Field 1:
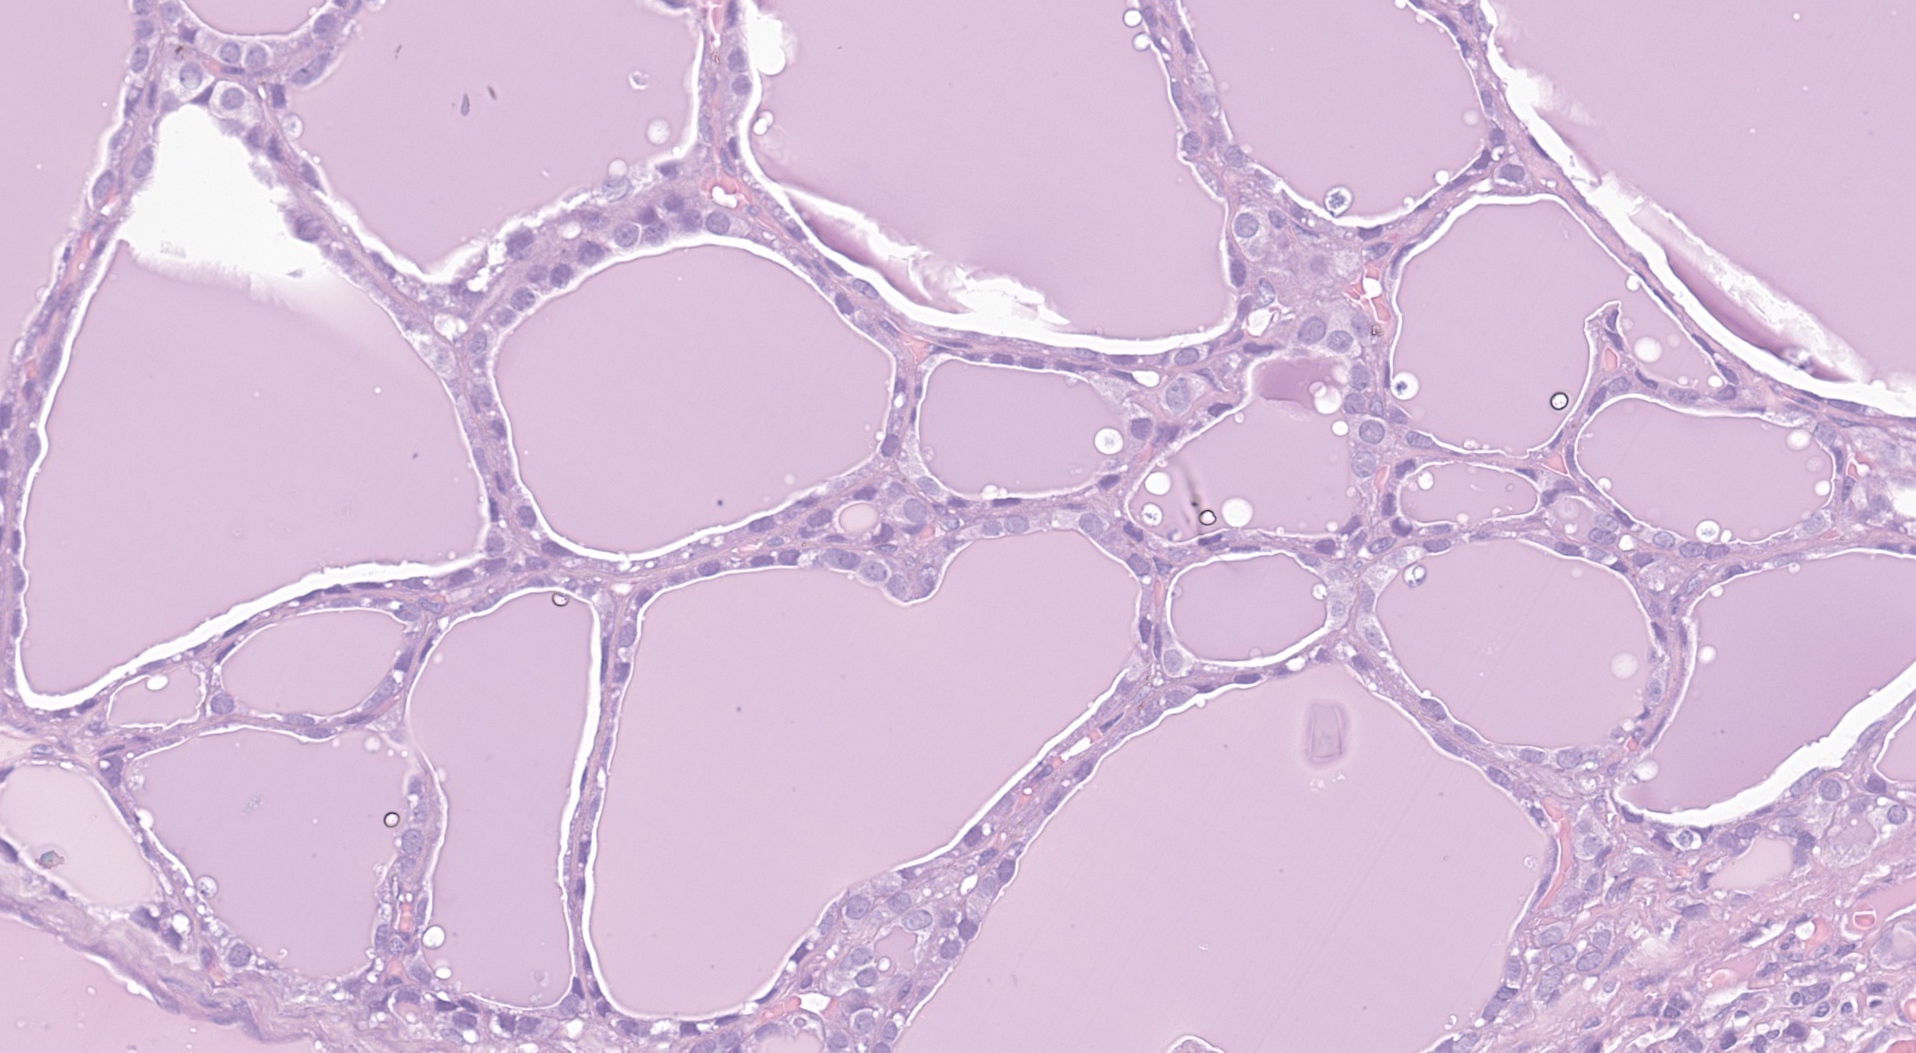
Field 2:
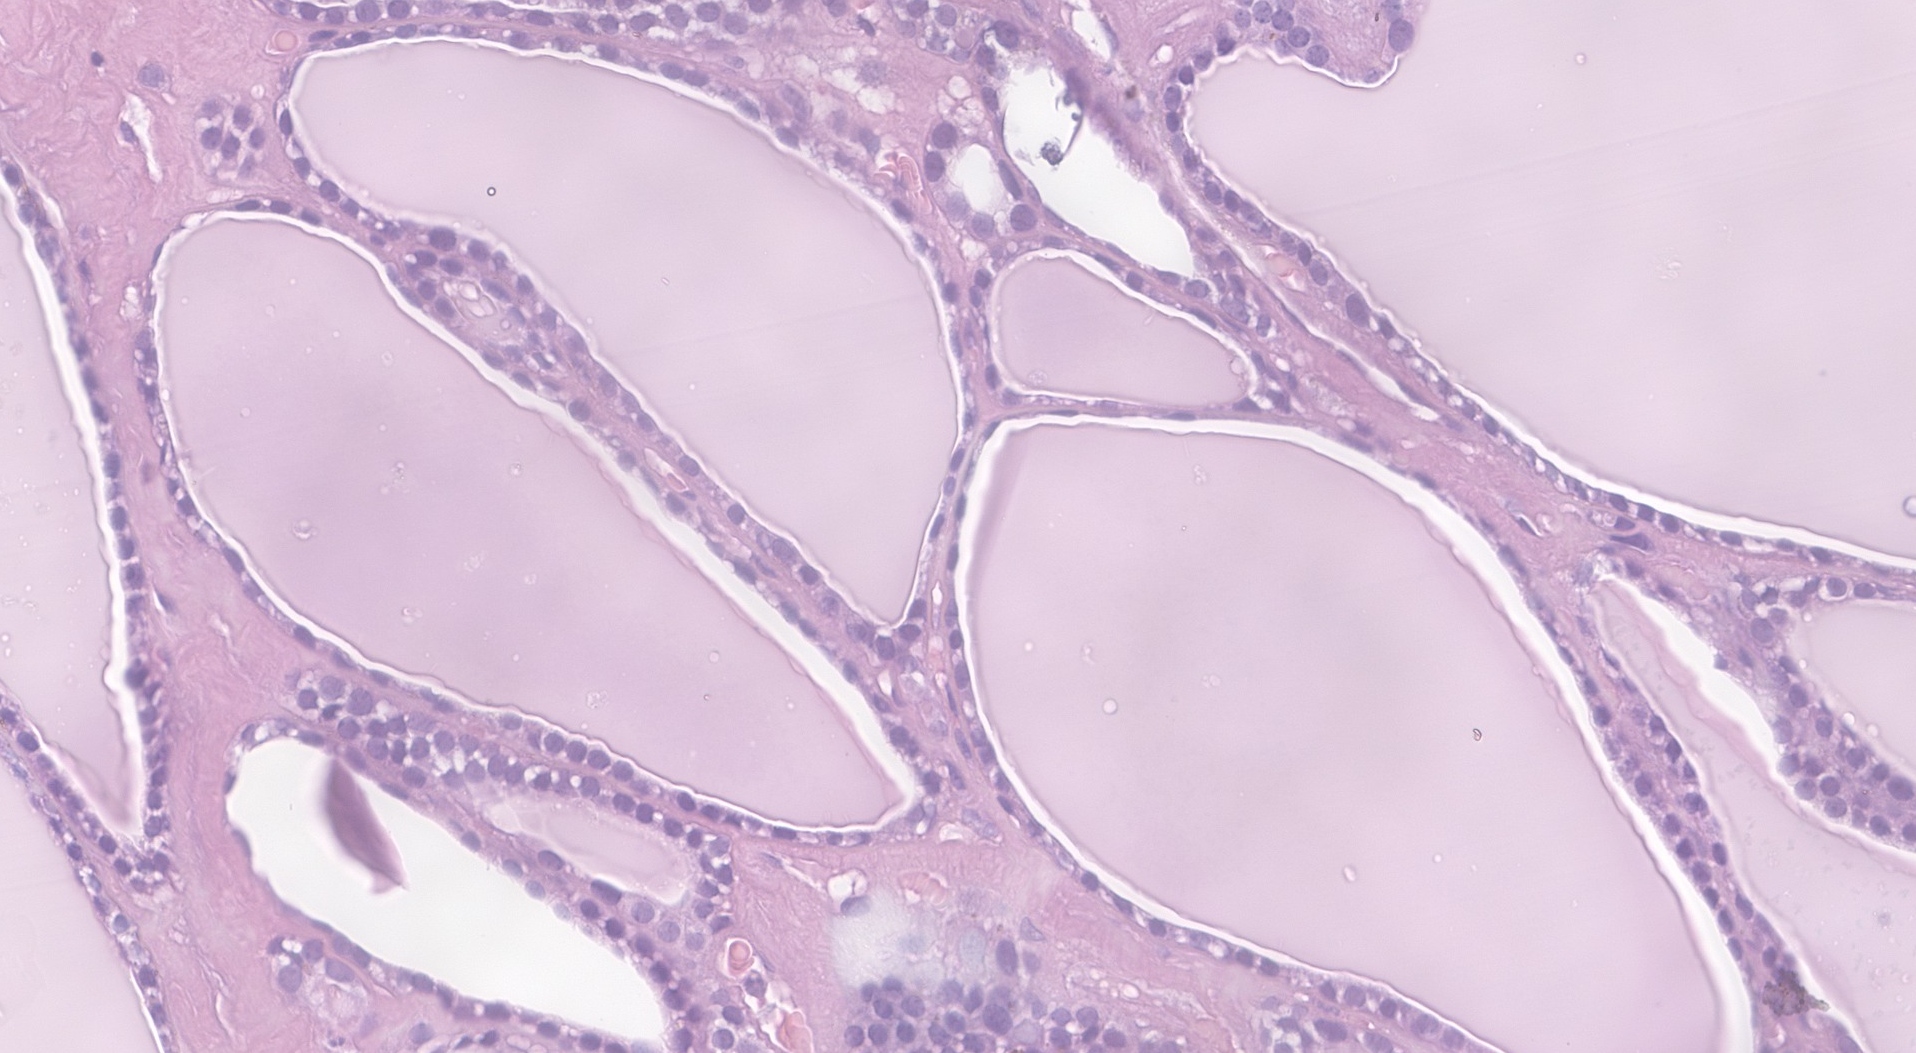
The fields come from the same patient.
Thyroid tissue, hematoxylin and eosin, high power.
Findings: no features of papillary thyroid carcinoma.